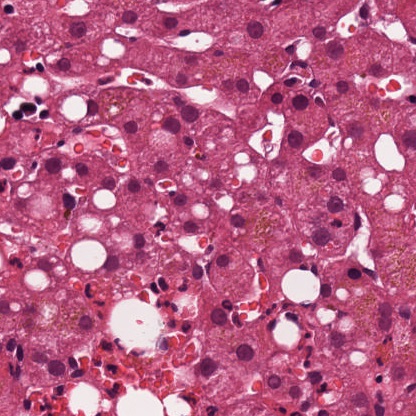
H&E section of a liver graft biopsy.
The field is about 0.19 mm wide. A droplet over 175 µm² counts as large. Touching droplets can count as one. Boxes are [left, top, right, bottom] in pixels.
Fat droplets take up about 7% of the tissue in this field, mostly small droplets by area: 3 large fat droplets (about 2.2% of the tissue) and about 35 small fat droplets.